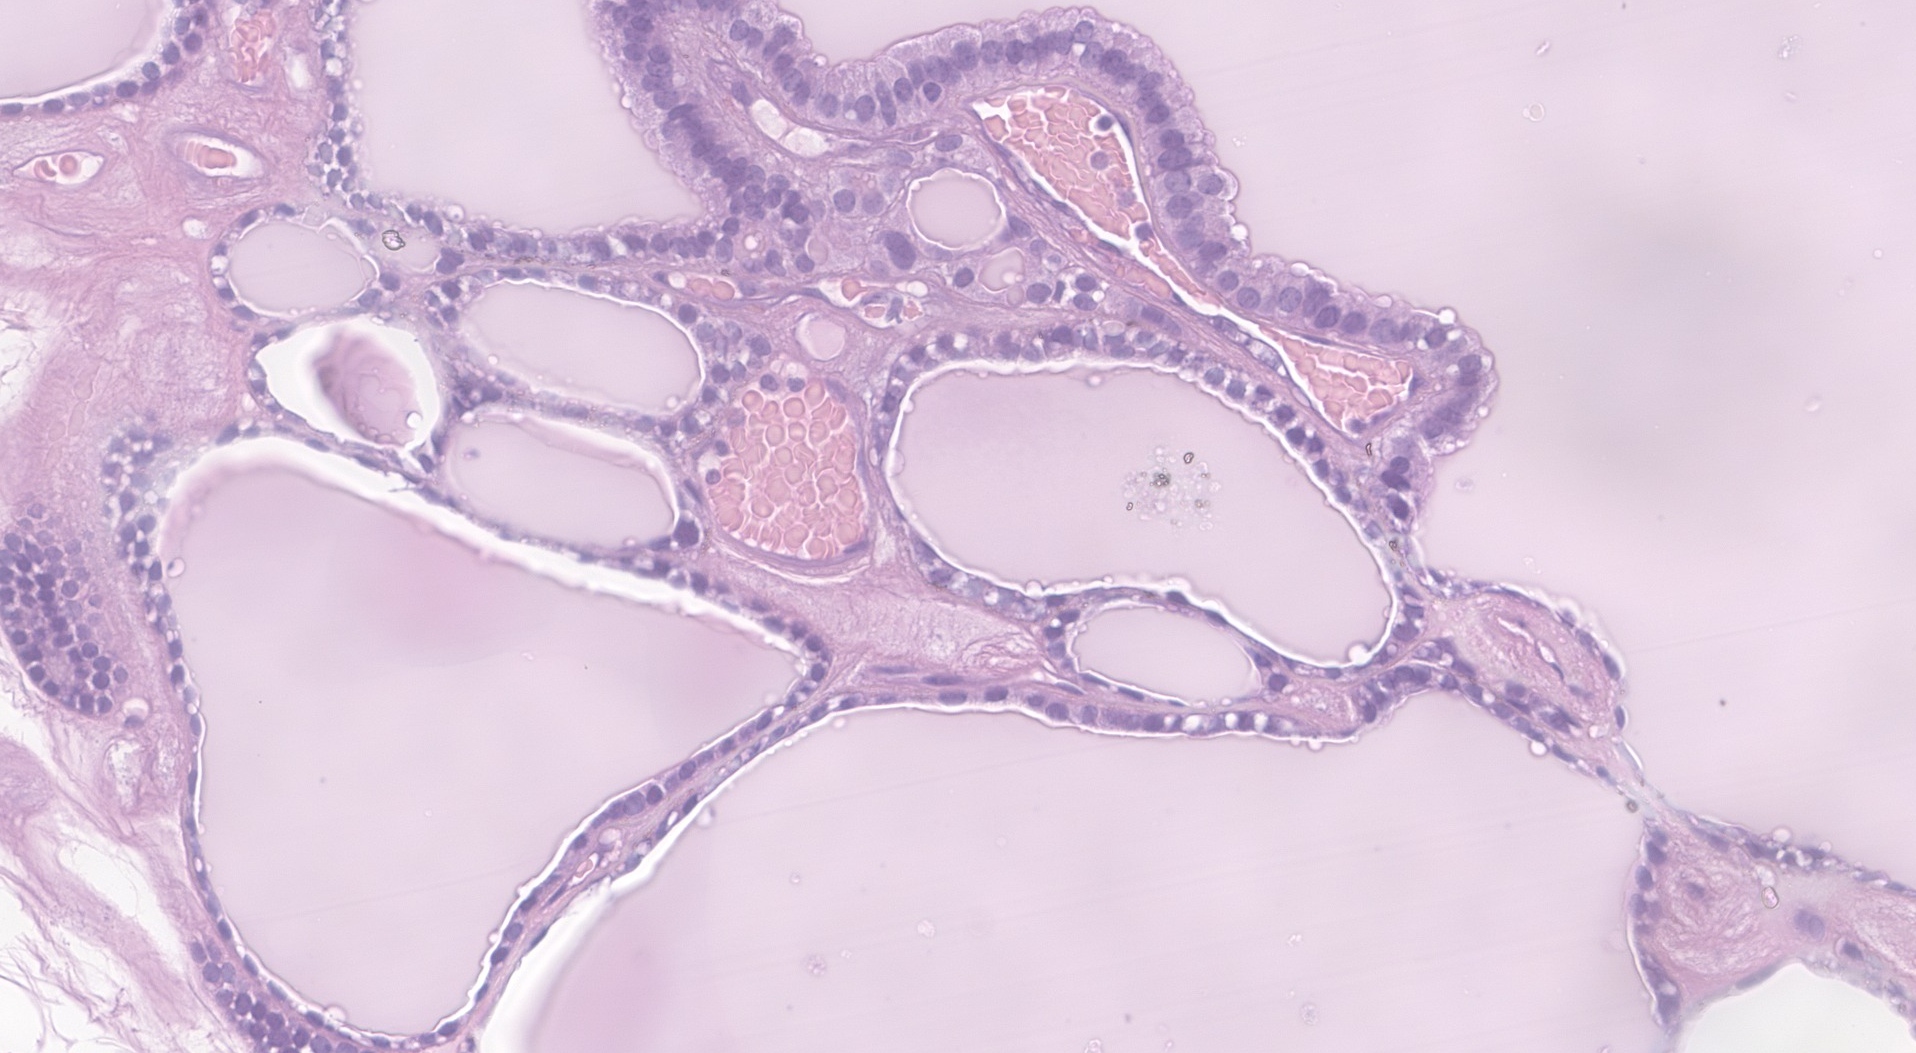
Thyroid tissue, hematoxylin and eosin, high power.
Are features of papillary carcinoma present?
No. This thyroid tissue does not look like papillary carcinoma.